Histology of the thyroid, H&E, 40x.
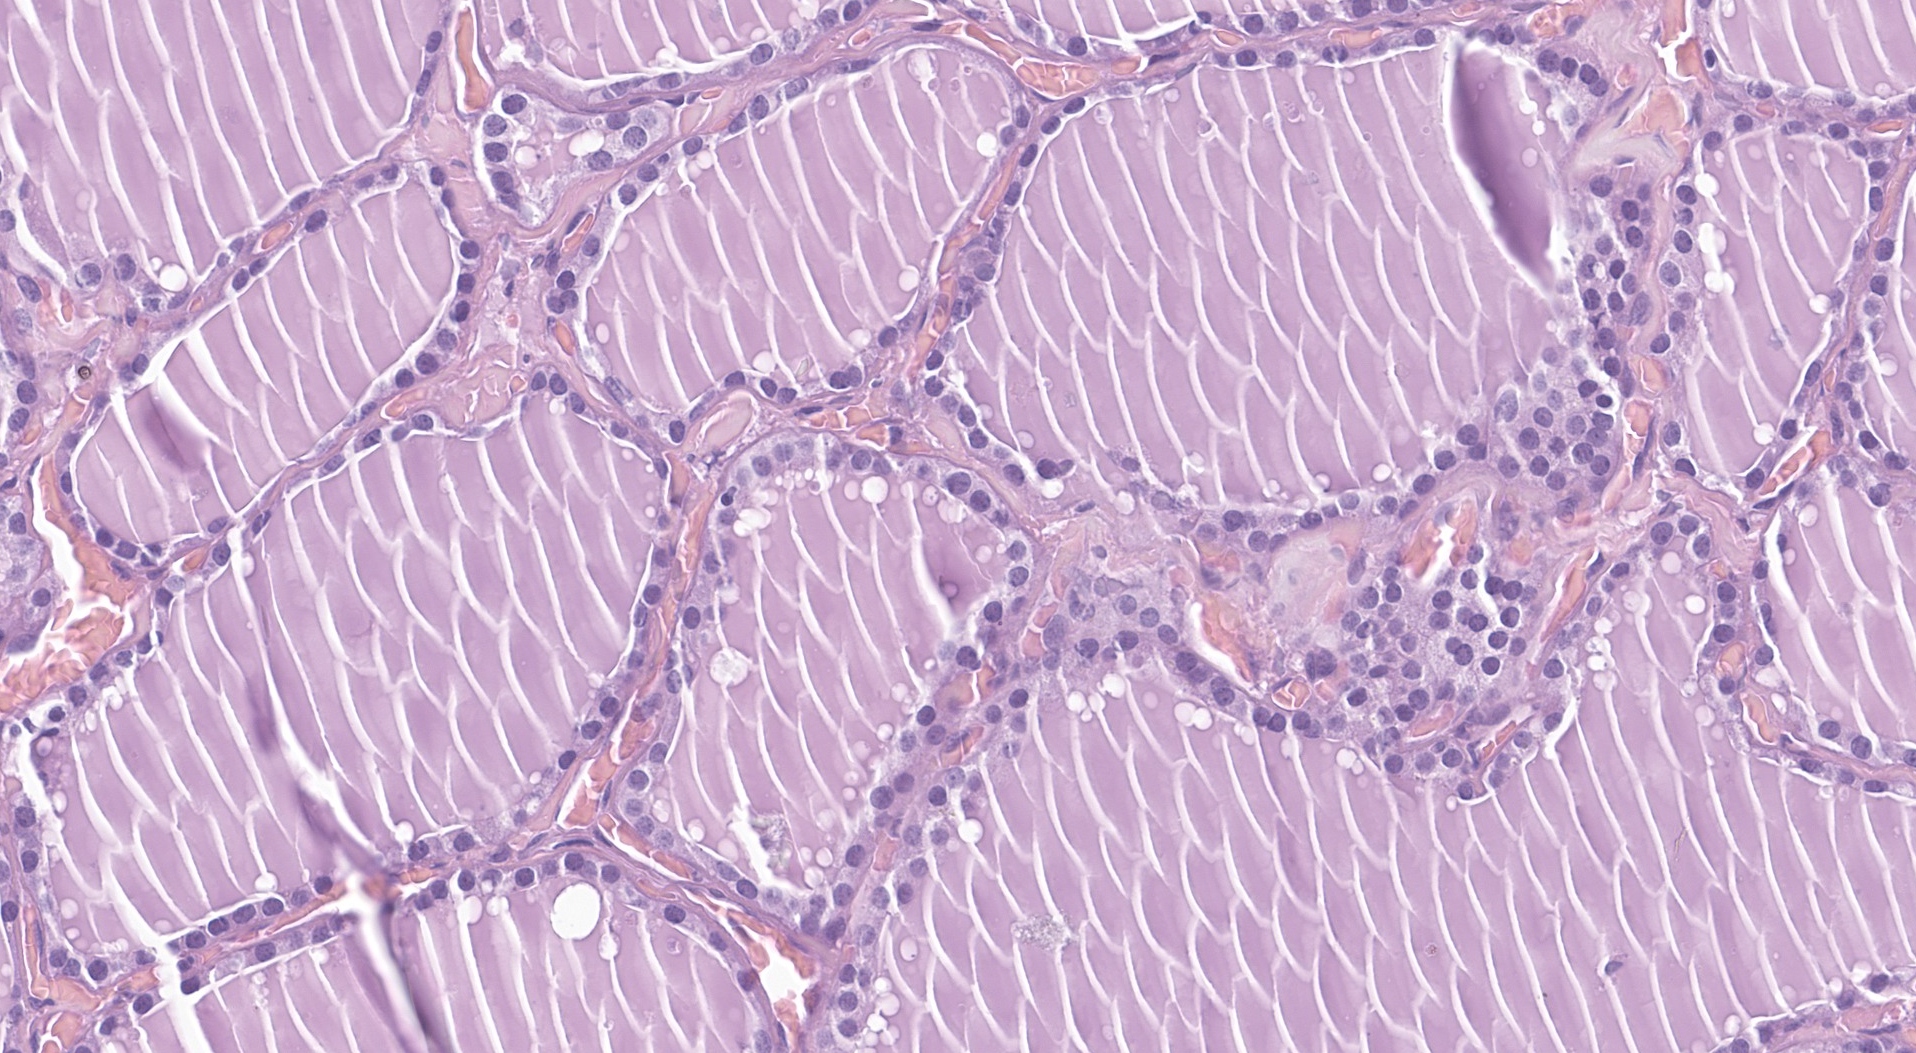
Impression: no sign of papillary carcinoma.